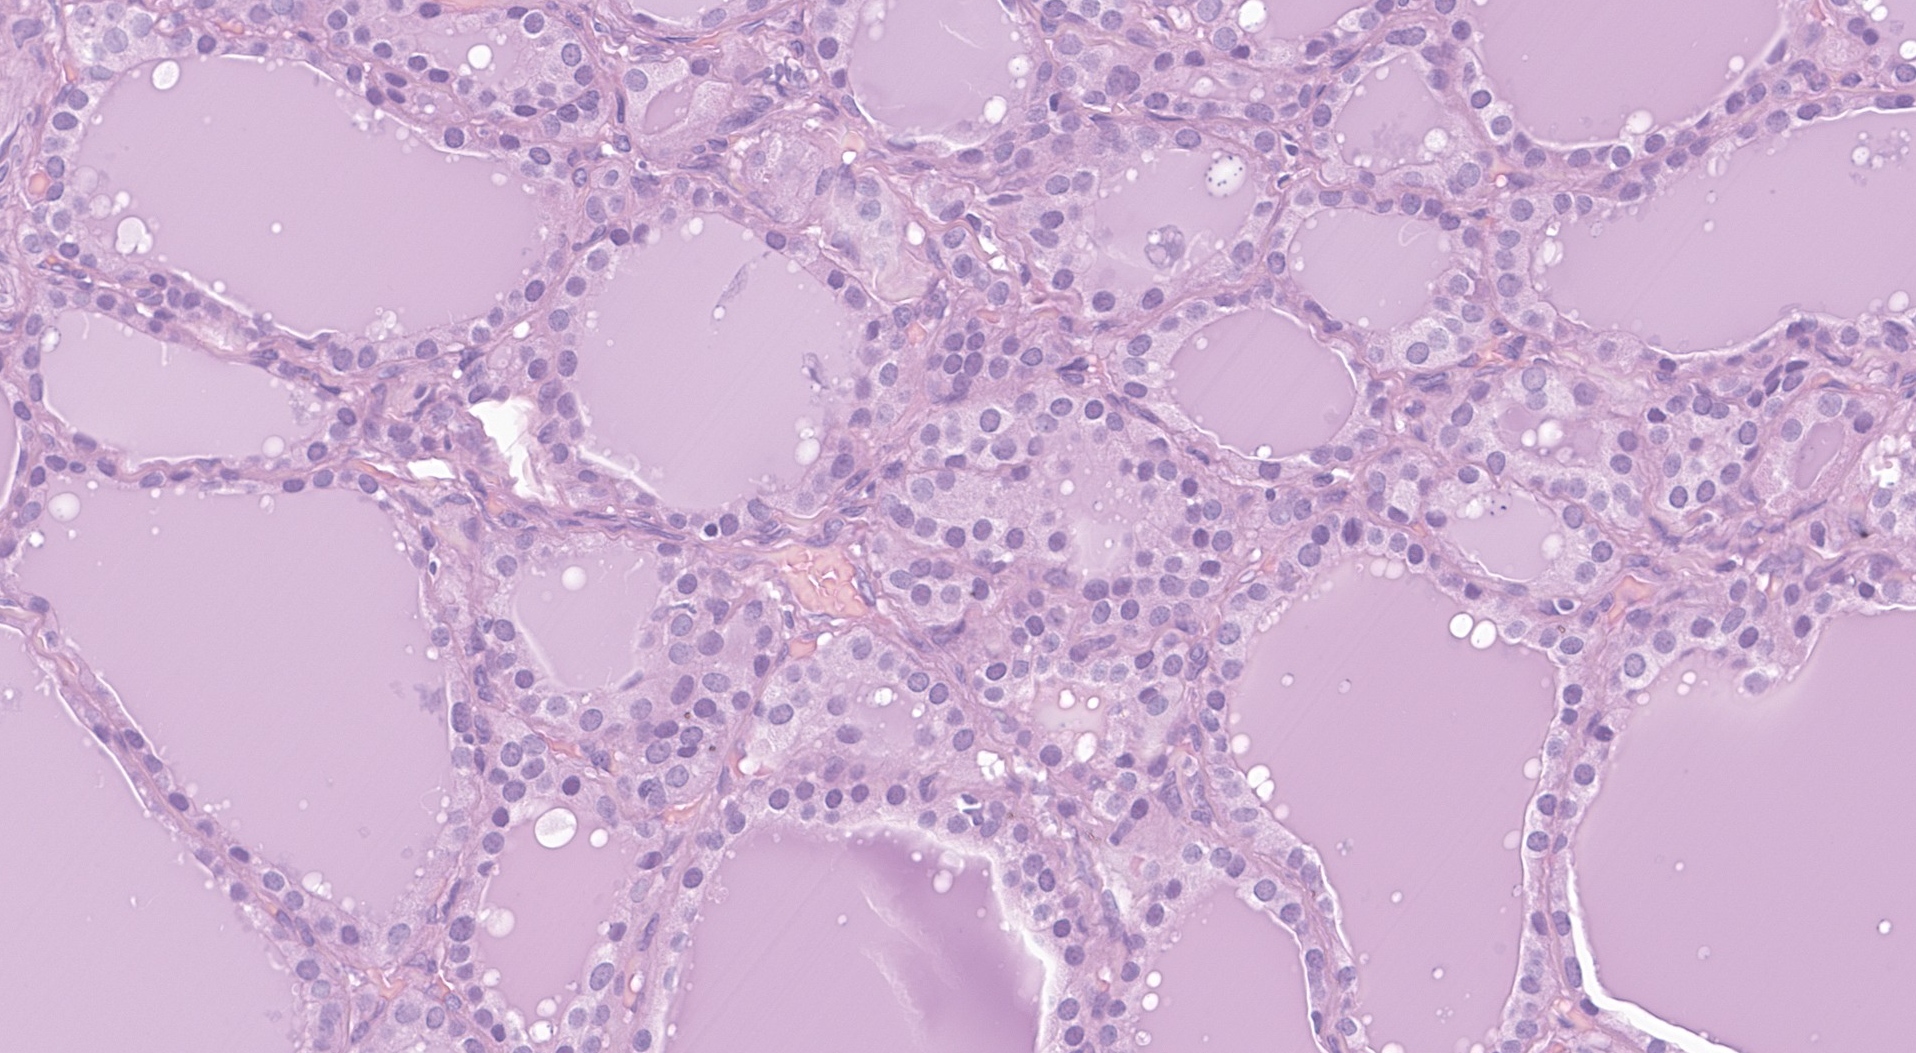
Histology of the thyroid, H&E, 40x.
This thyroid tissue does not look like papillary carcinoma.